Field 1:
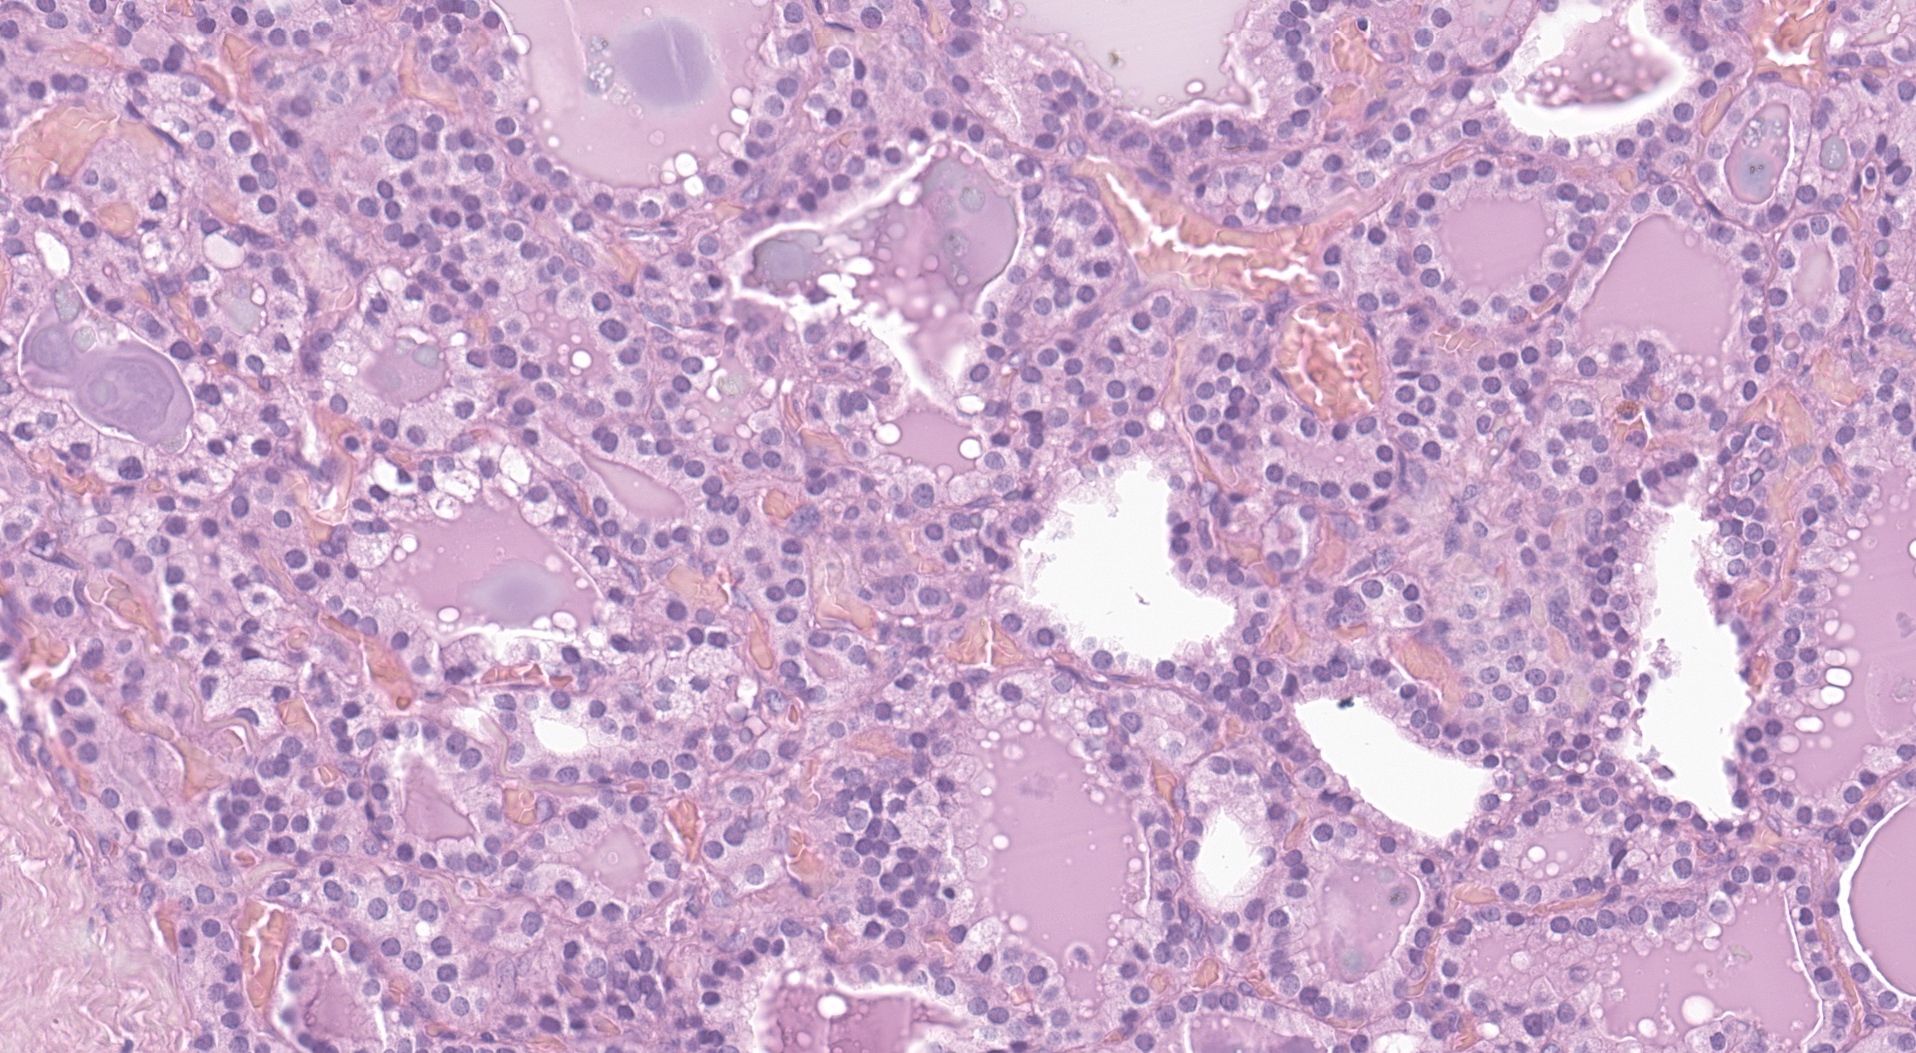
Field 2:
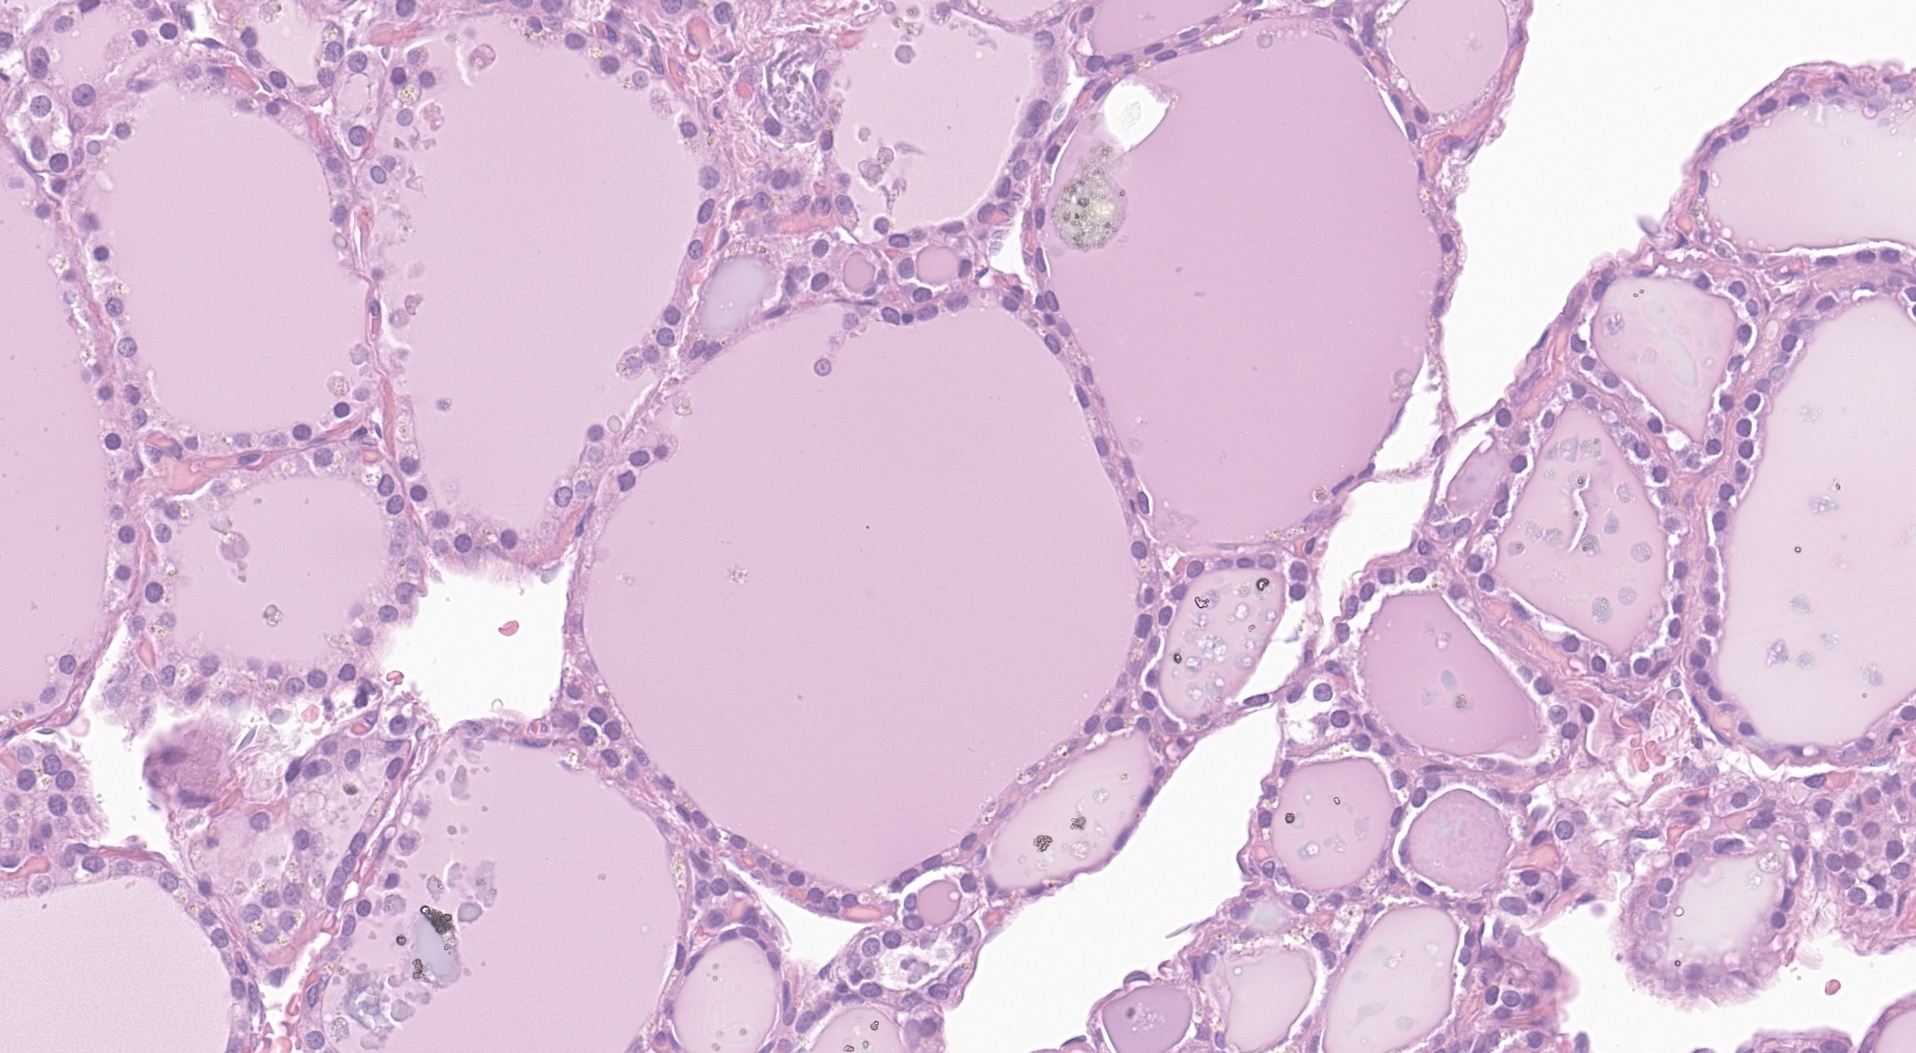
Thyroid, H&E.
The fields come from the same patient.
Findings: thyroid tissue without features of papillary carcinoma.